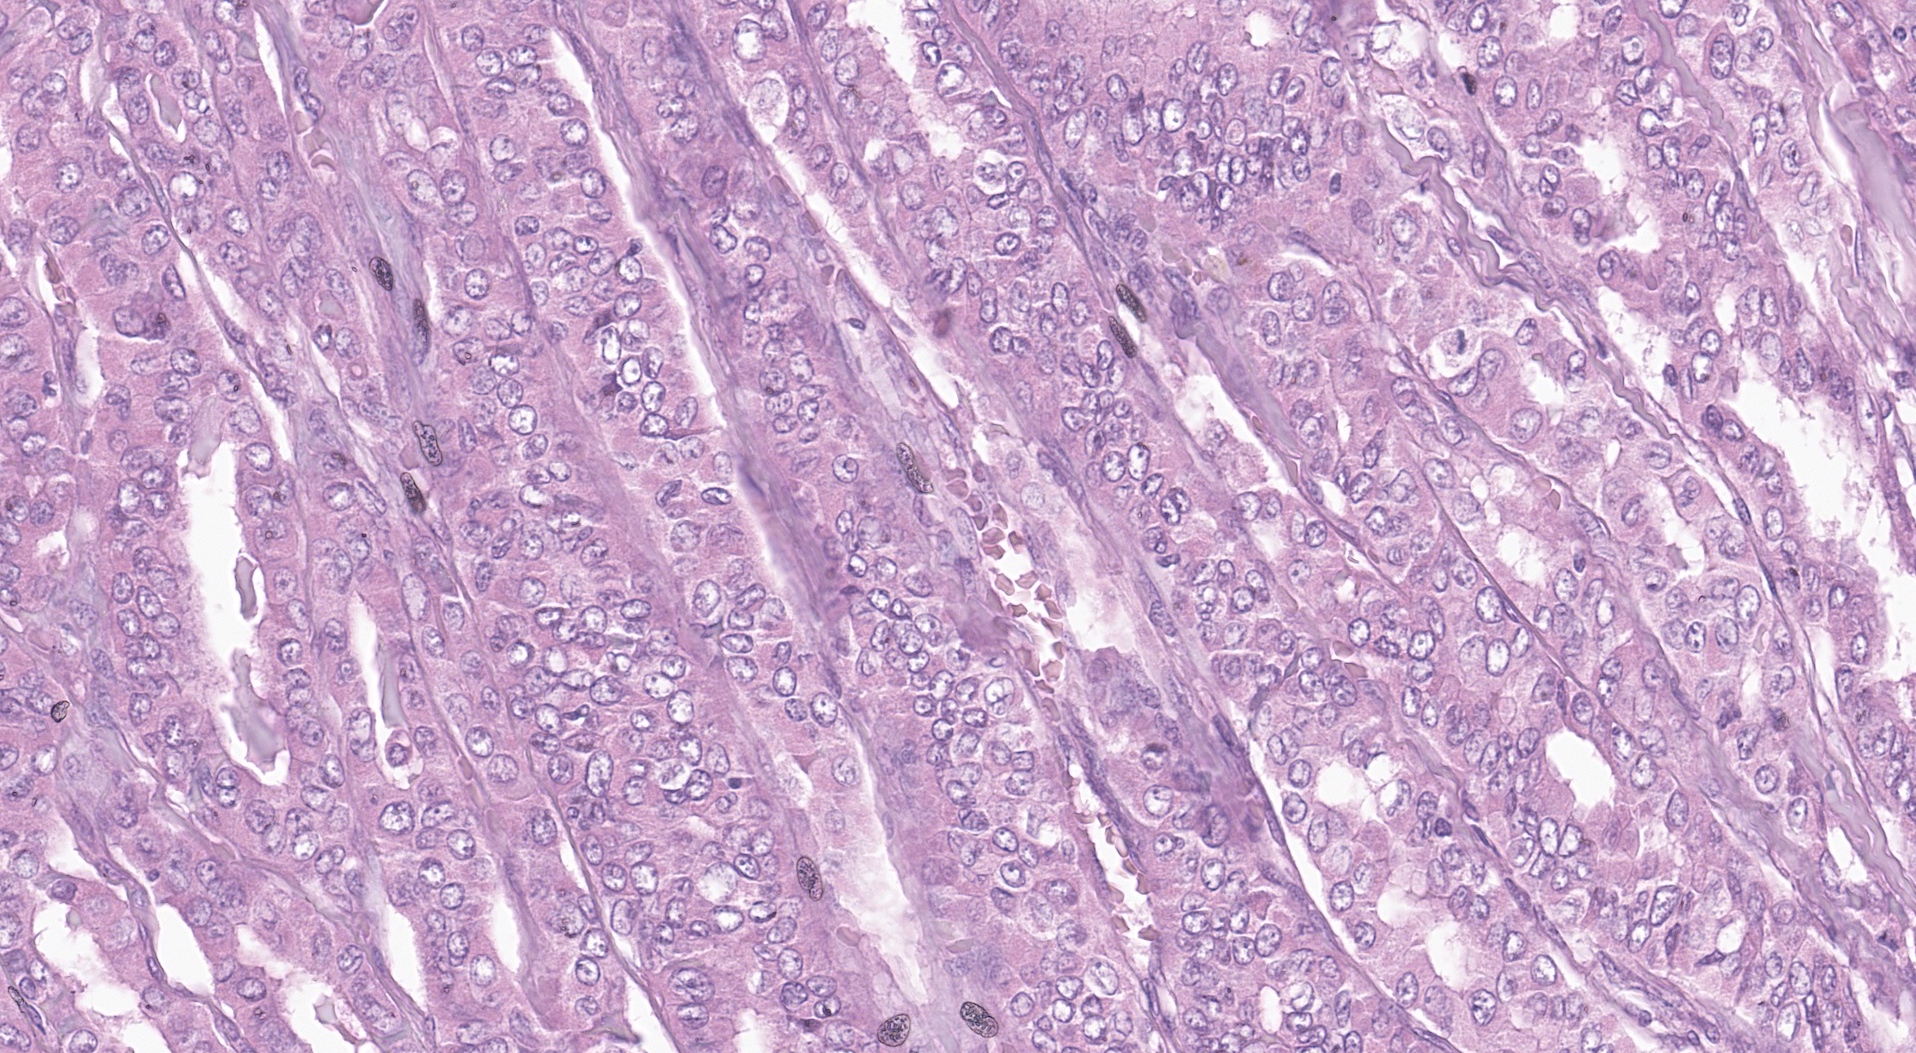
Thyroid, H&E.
The findings are consistent with papillary carcinoma of the thyroid.